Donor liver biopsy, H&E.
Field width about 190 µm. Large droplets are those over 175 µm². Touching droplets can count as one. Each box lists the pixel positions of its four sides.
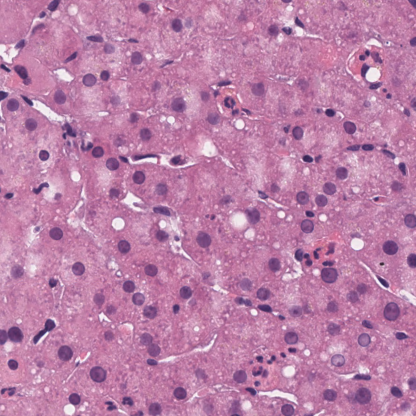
Steatosis: about 1.2% of the tissue area
Pattern: only small droplets
Droplets: about 30 small droplets